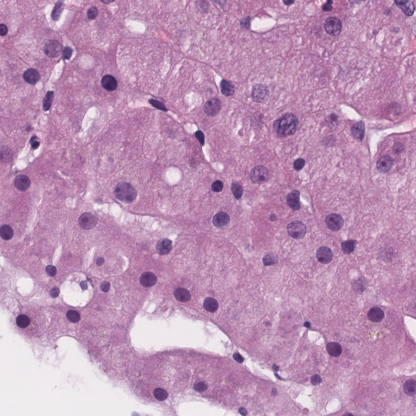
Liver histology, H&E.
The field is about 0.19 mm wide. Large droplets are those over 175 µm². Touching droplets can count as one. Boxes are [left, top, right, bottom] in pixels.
Steatosis: under 0.5% of the tissue area
Pattern: only small droplets
Droplets: 3 small fat droplets